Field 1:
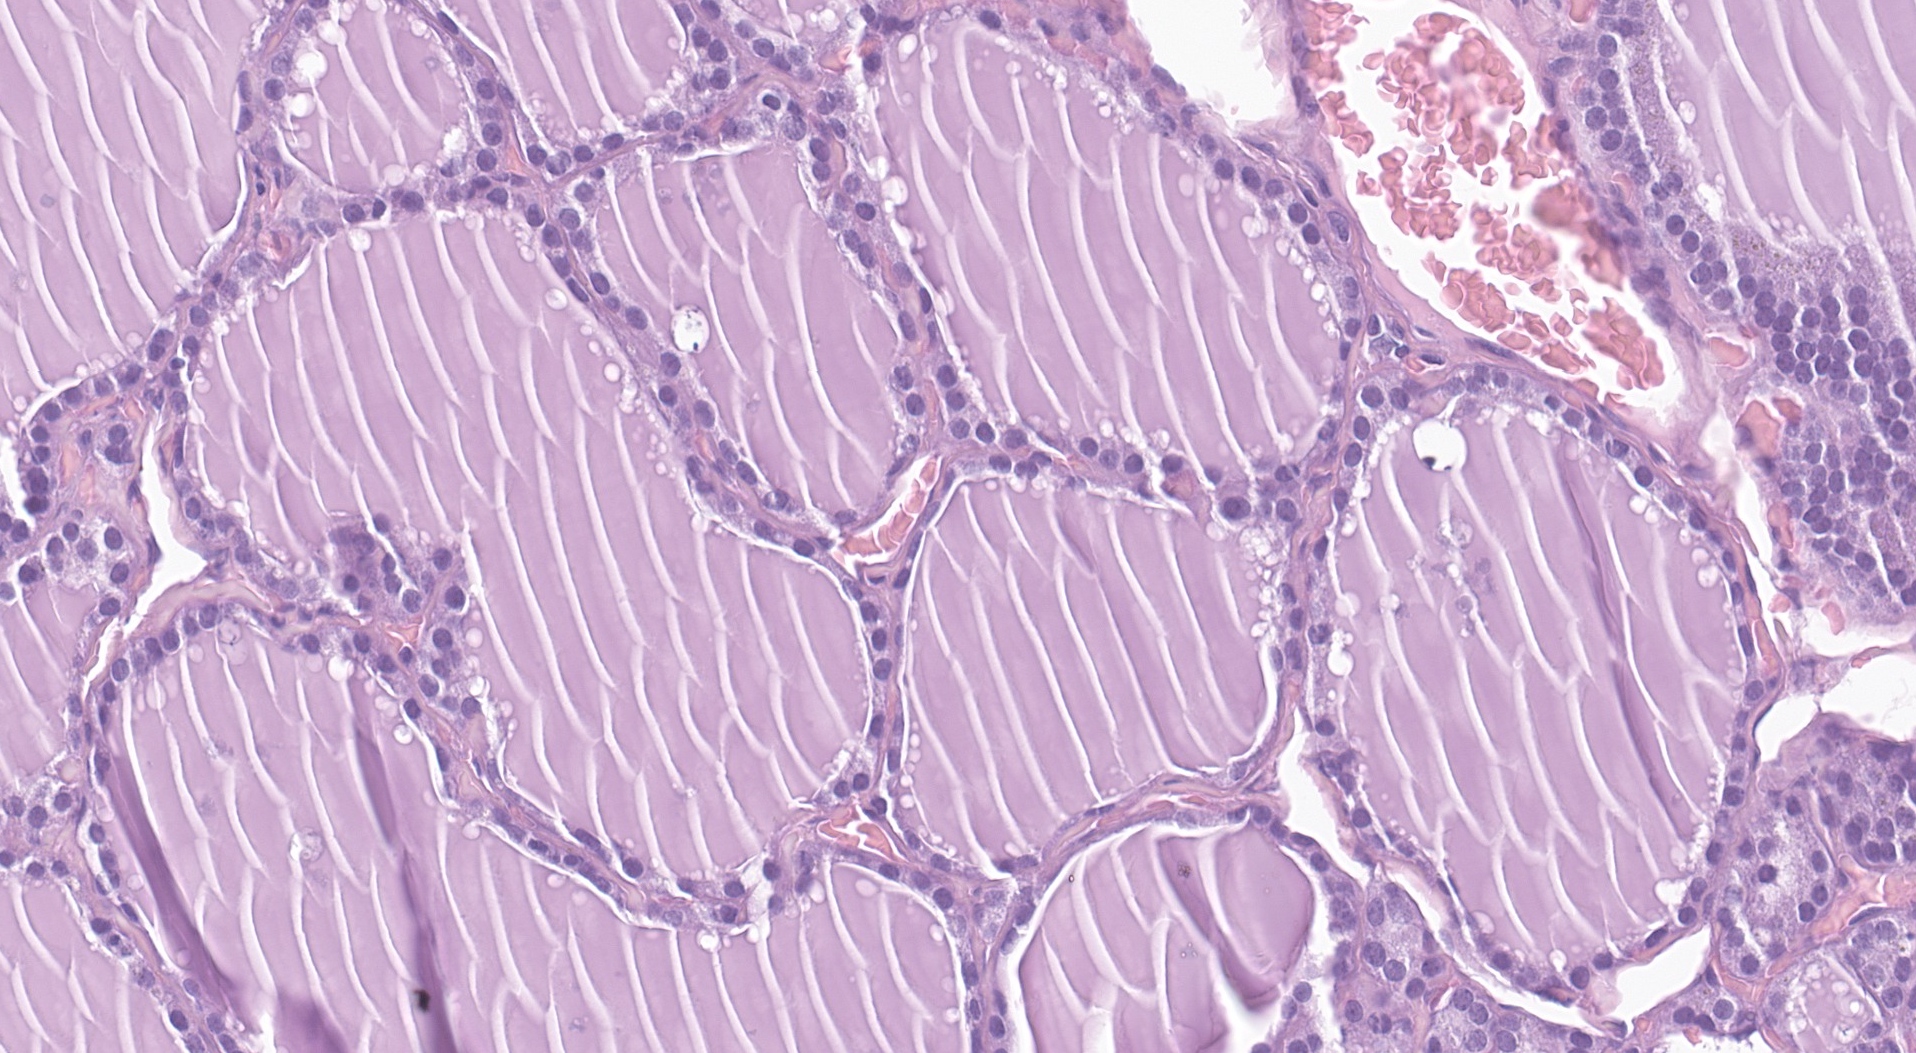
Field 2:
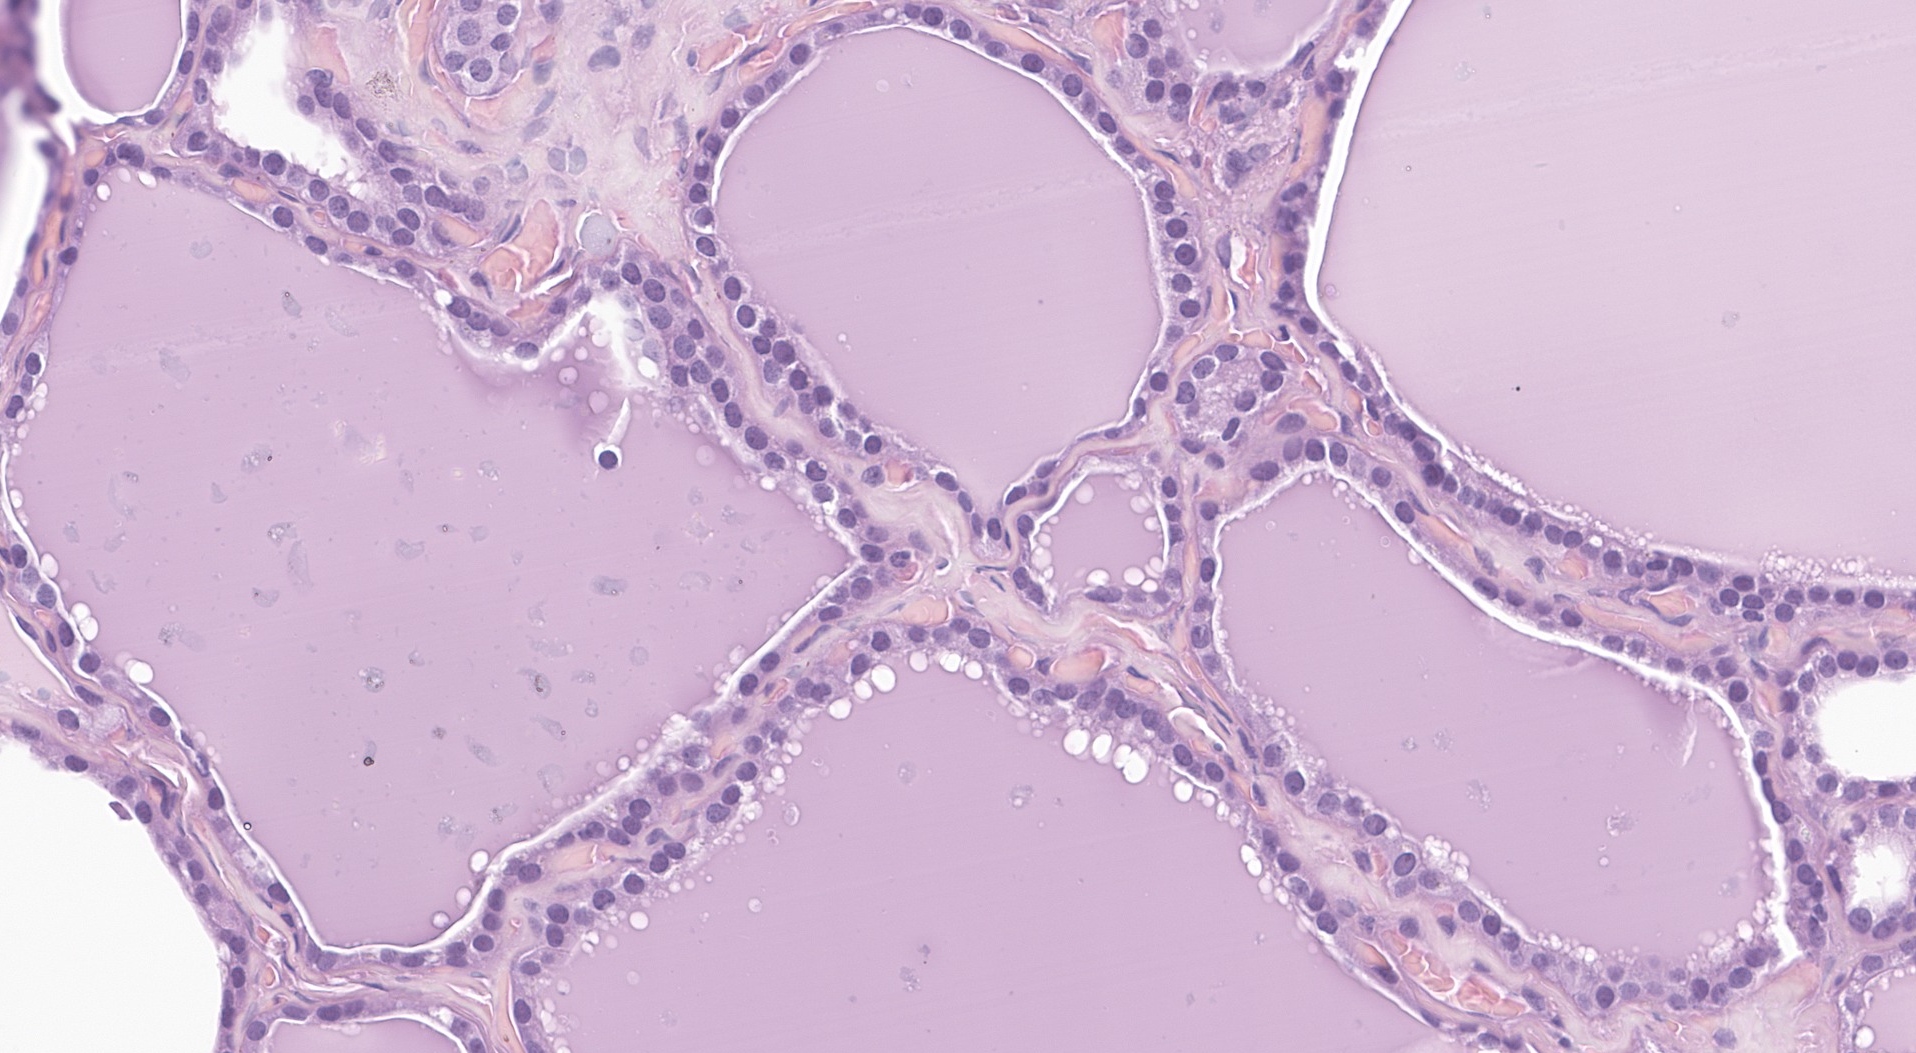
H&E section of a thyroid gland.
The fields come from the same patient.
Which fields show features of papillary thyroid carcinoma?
None of them.